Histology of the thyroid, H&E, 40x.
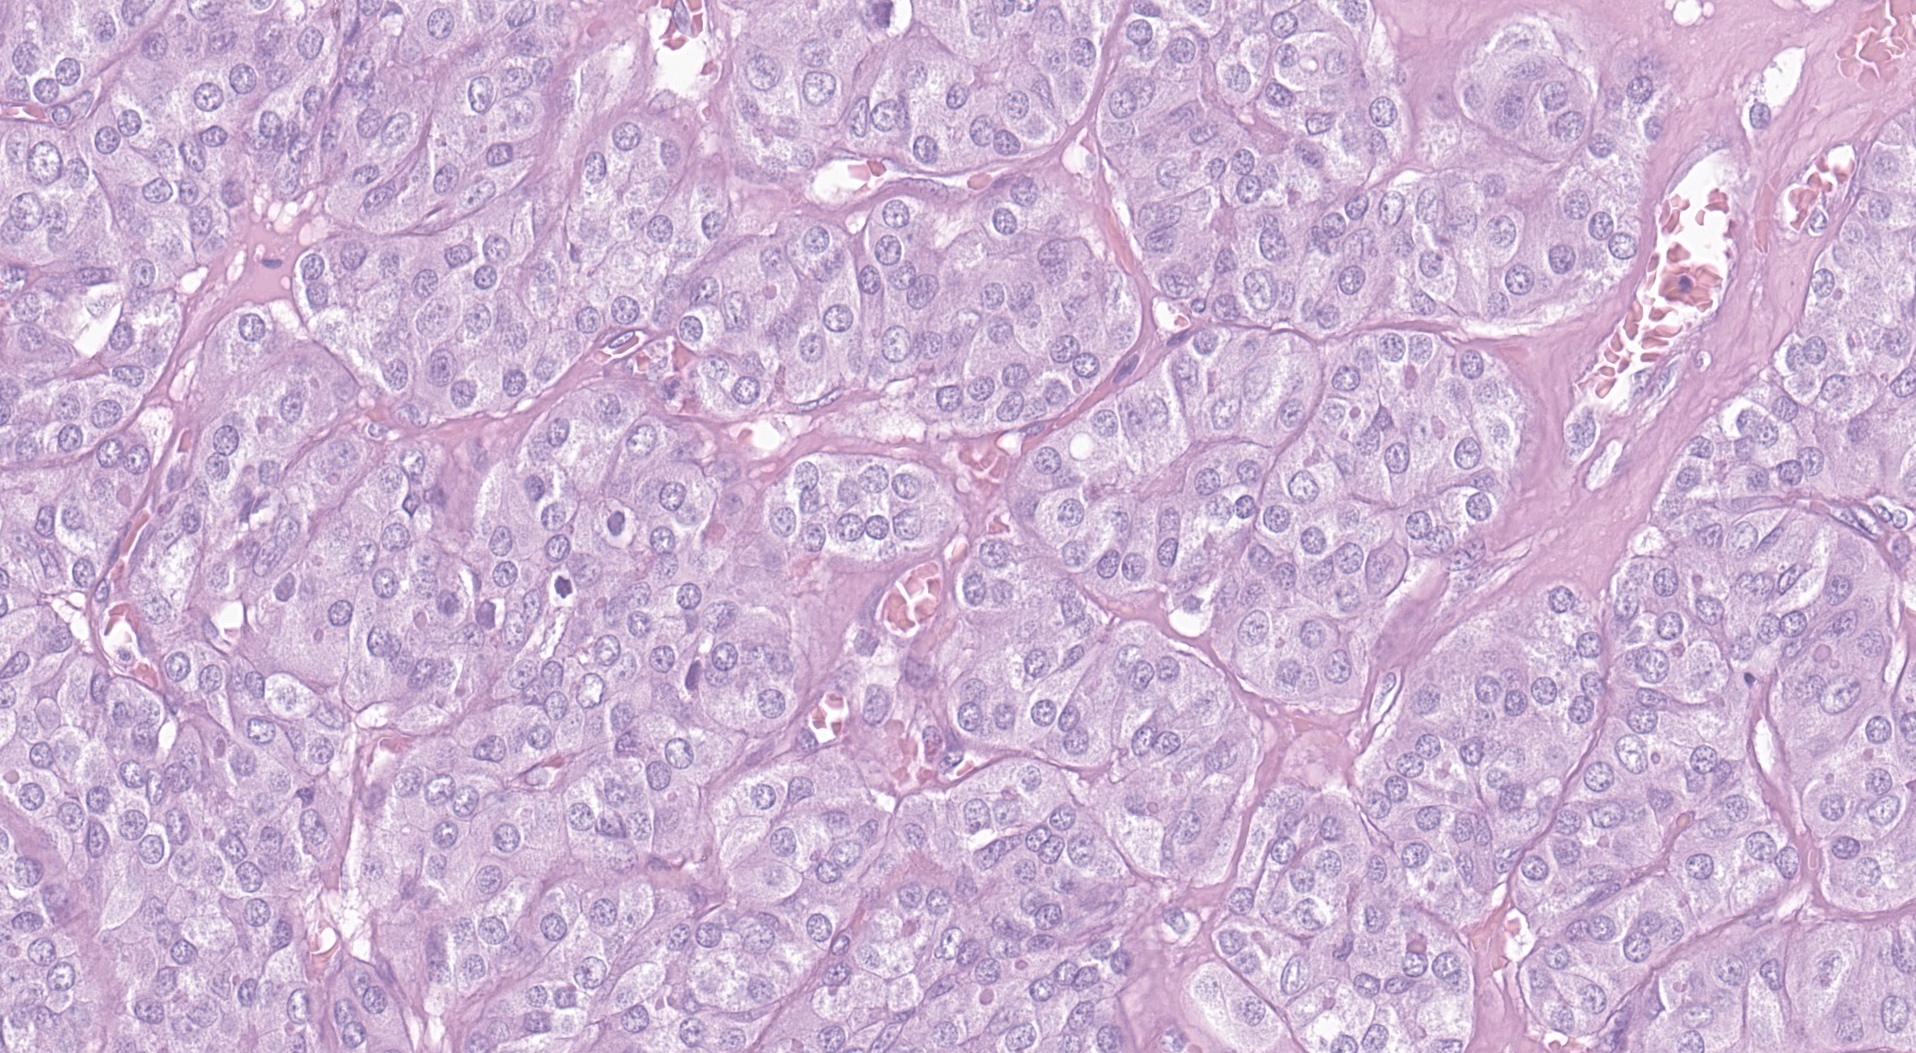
Findings: features of papillary thyroid carcinoma (PTC).